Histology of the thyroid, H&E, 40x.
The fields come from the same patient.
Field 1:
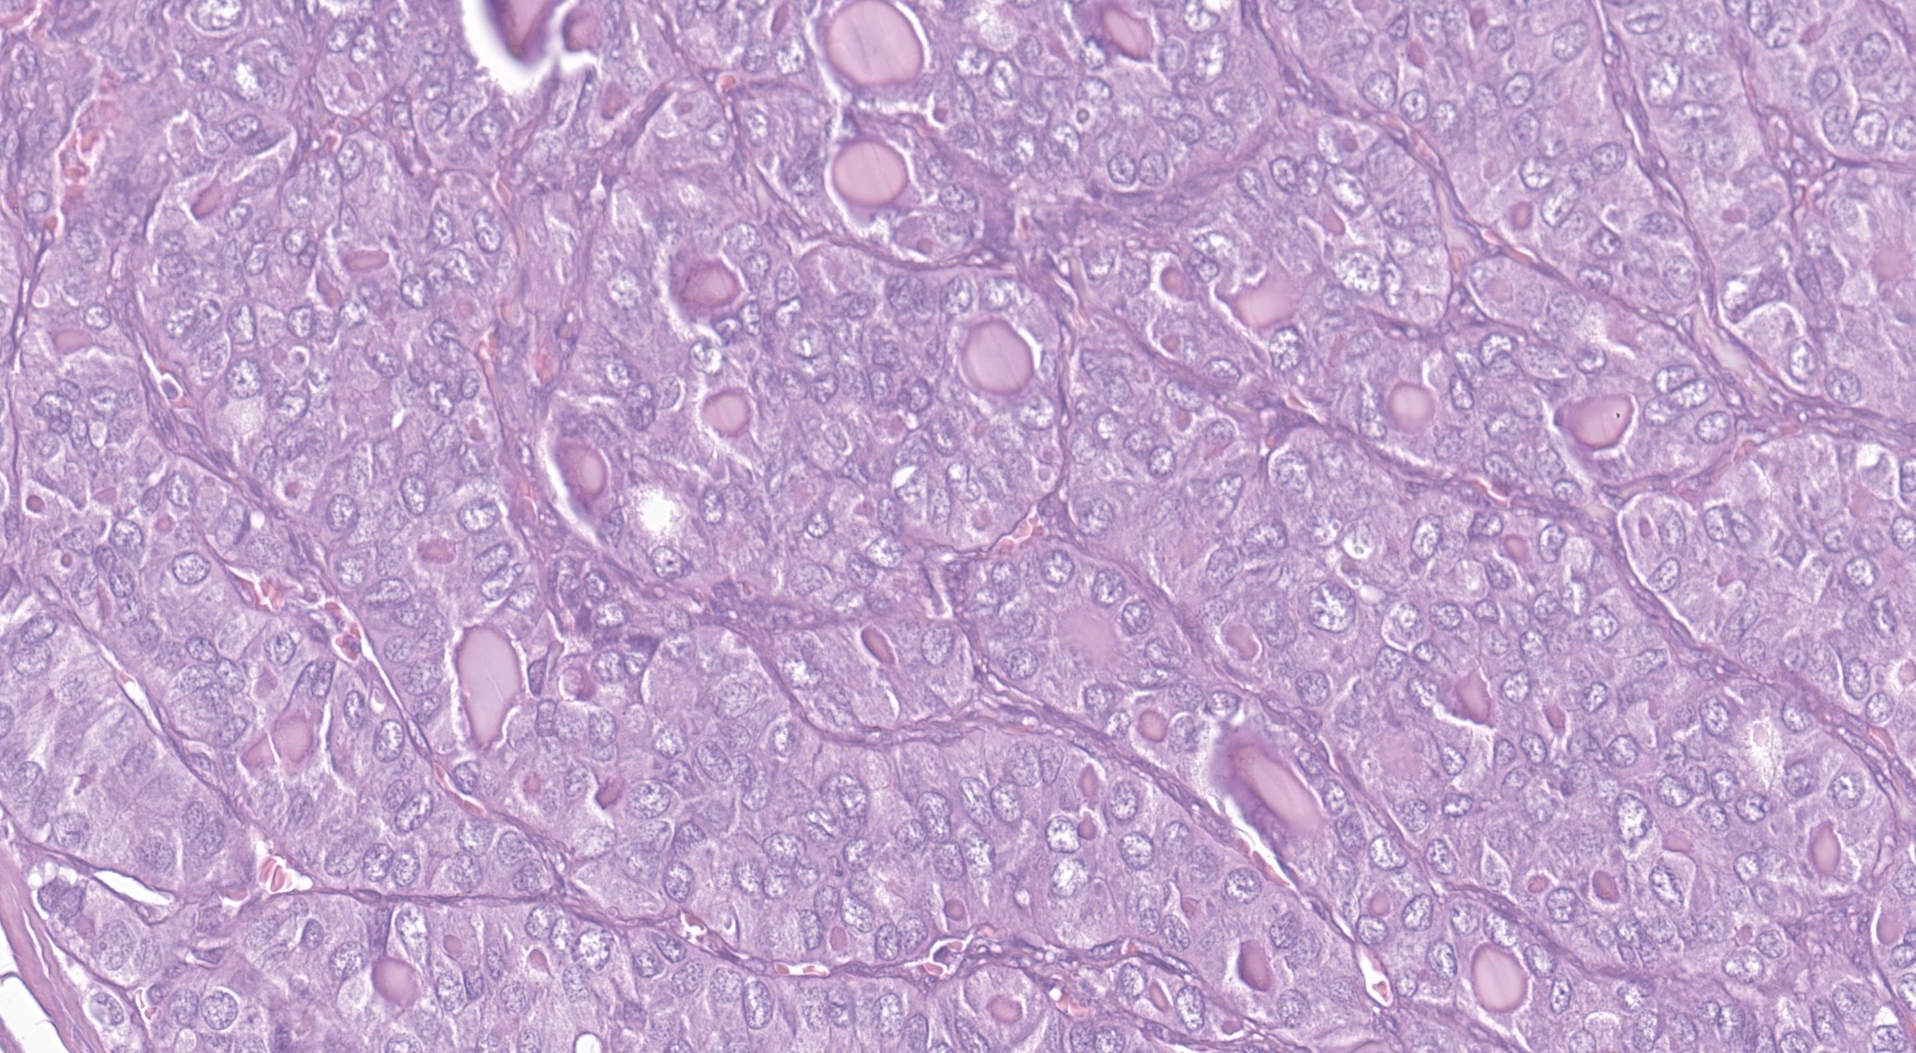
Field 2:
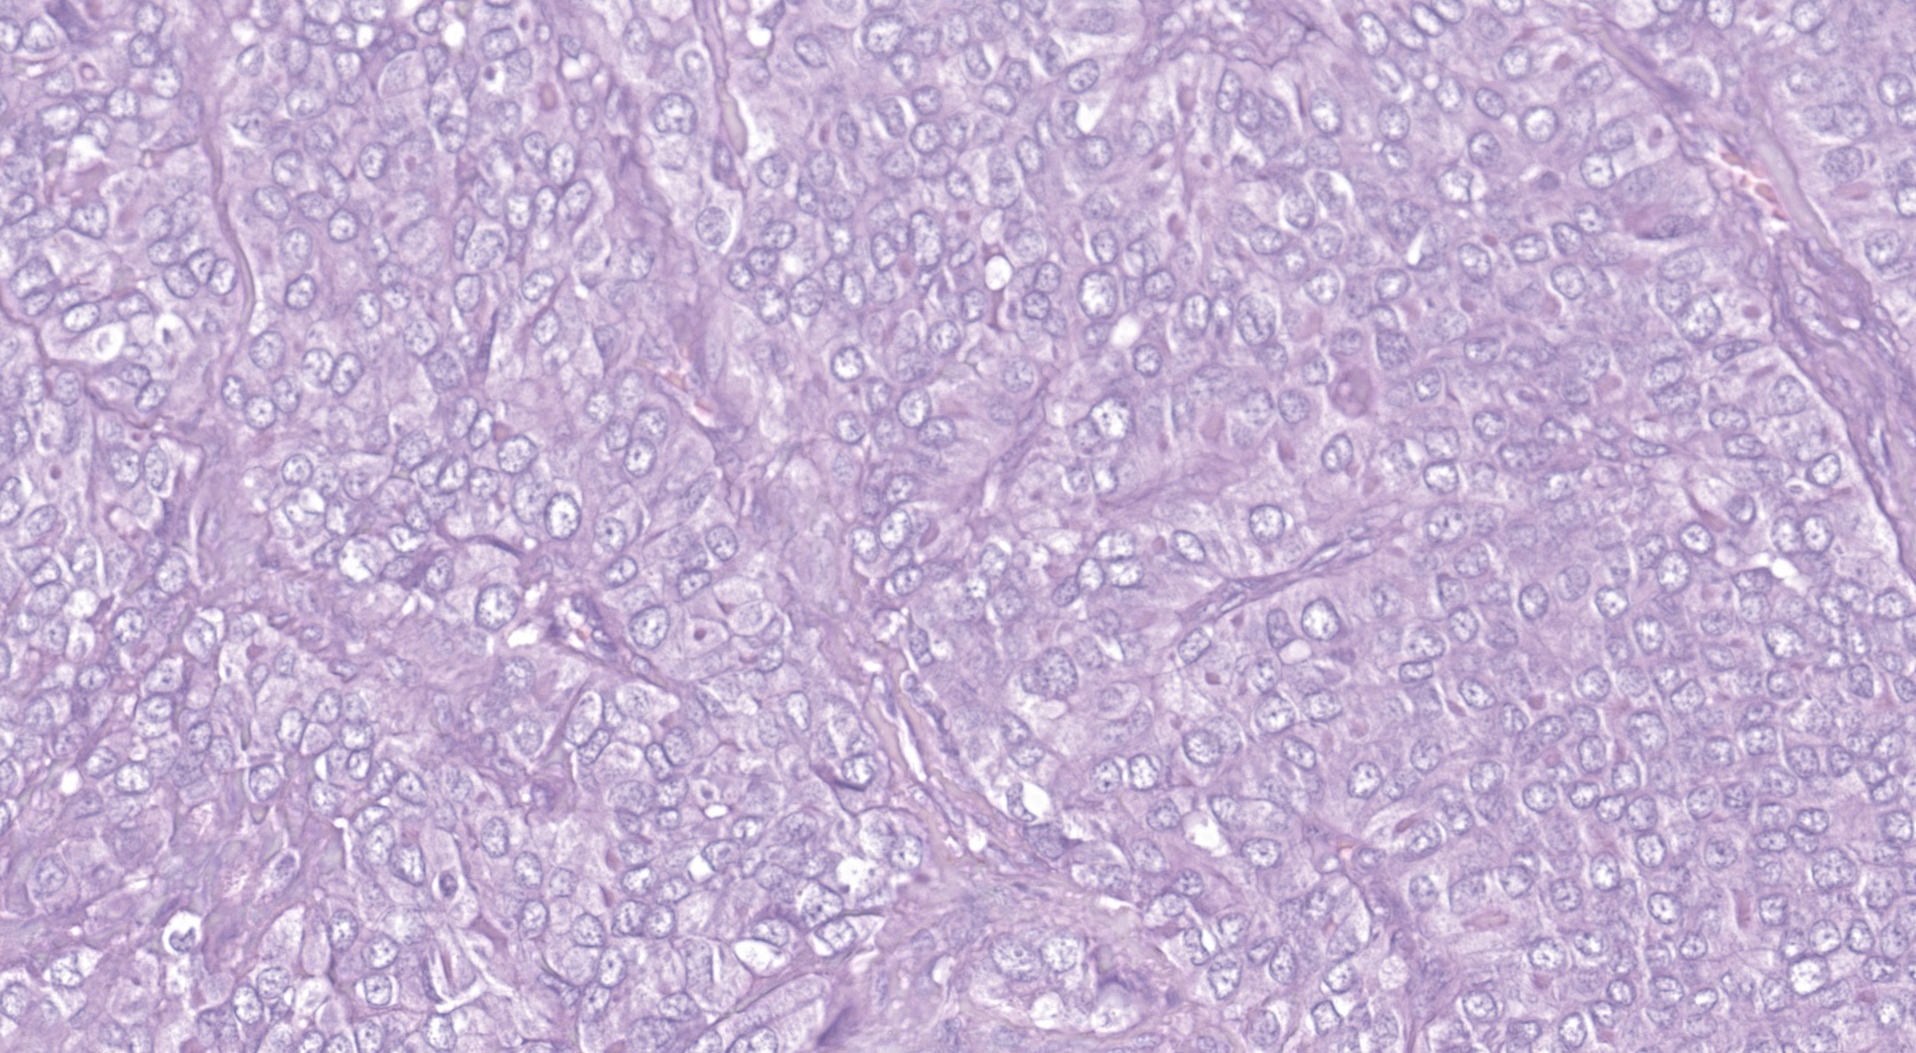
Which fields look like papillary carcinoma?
Fields 1 and 2.